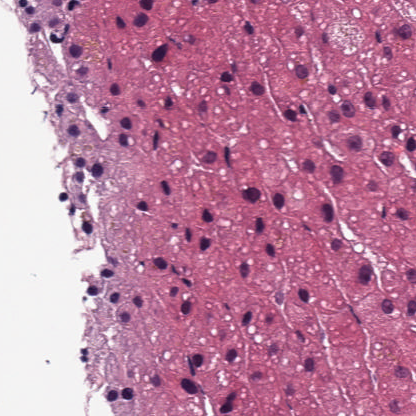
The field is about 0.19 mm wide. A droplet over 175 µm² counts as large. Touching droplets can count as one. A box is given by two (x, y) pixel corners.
Liver histology, H&E.
Fat droplets take up about 1% of the tissue in this field, only small droplets, about 60 in all.